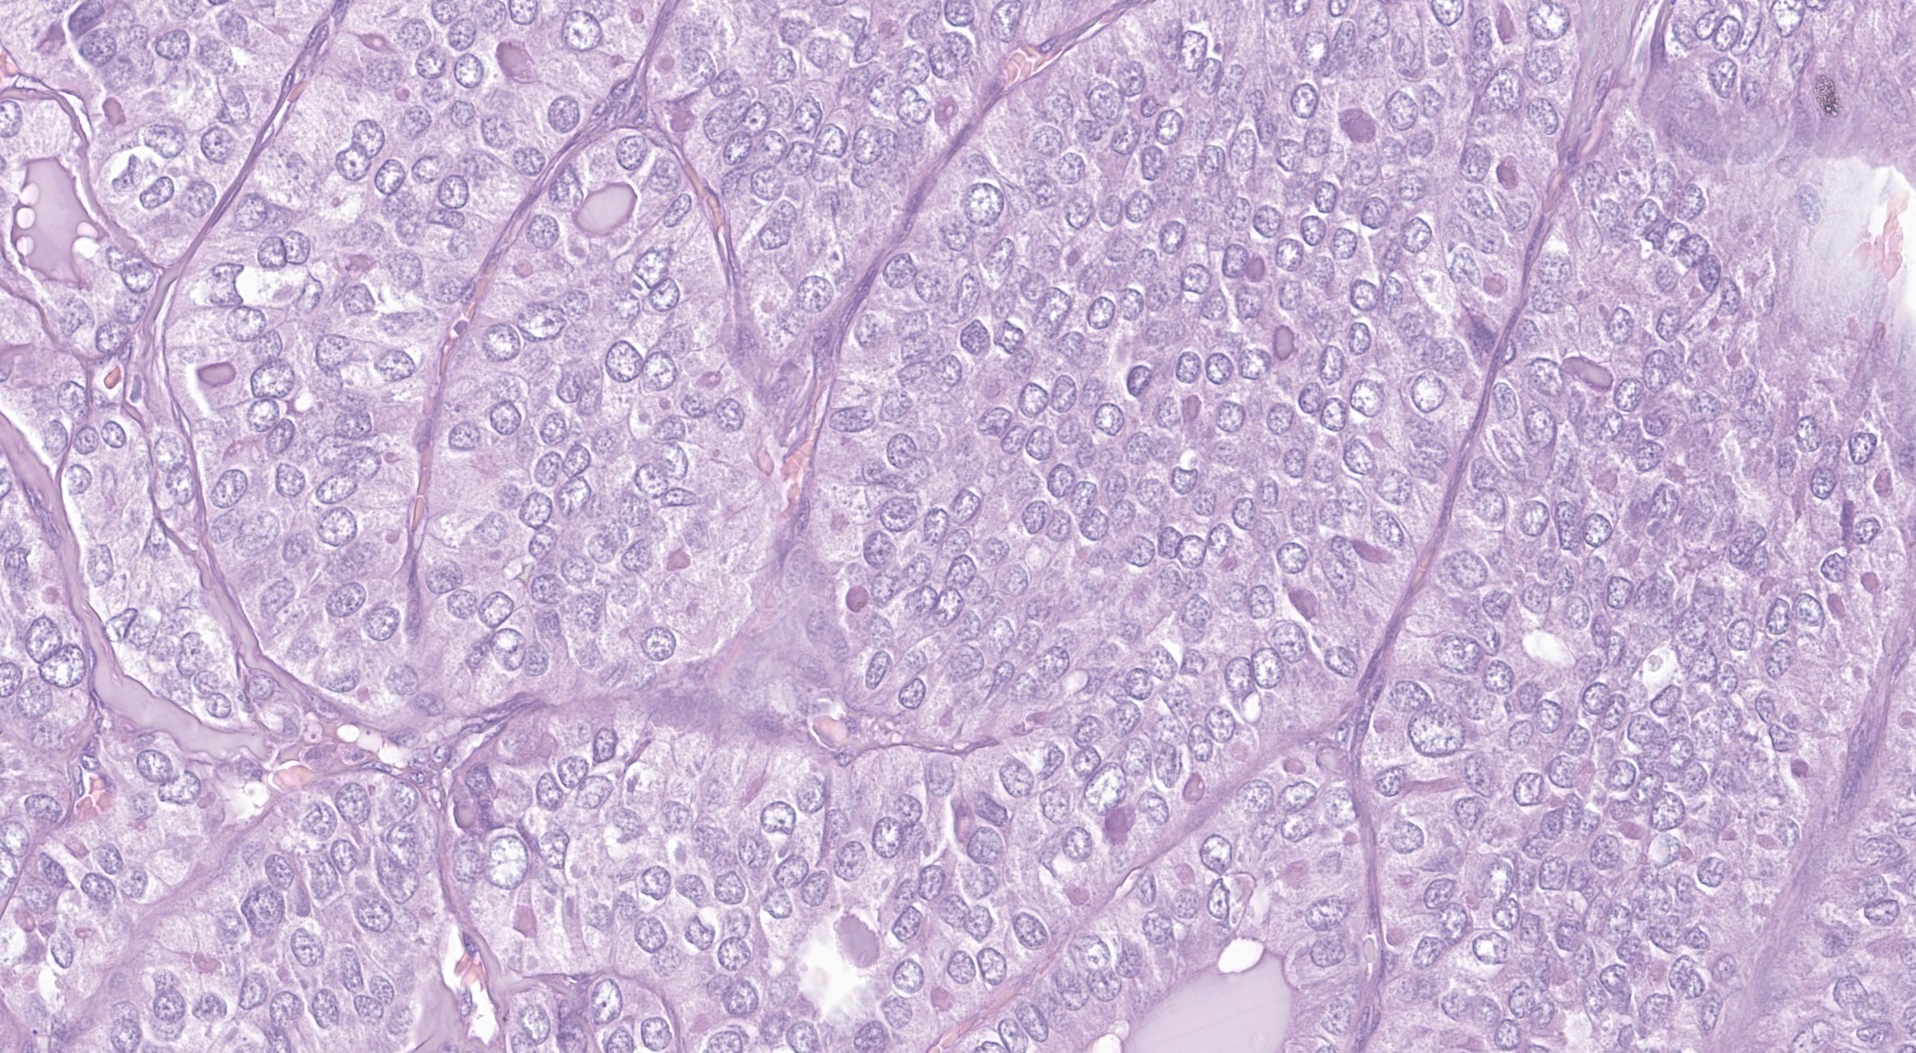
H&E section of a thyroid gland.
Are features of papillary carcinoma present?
Yes. The appearance is that of papillary thyroid carcinoma.